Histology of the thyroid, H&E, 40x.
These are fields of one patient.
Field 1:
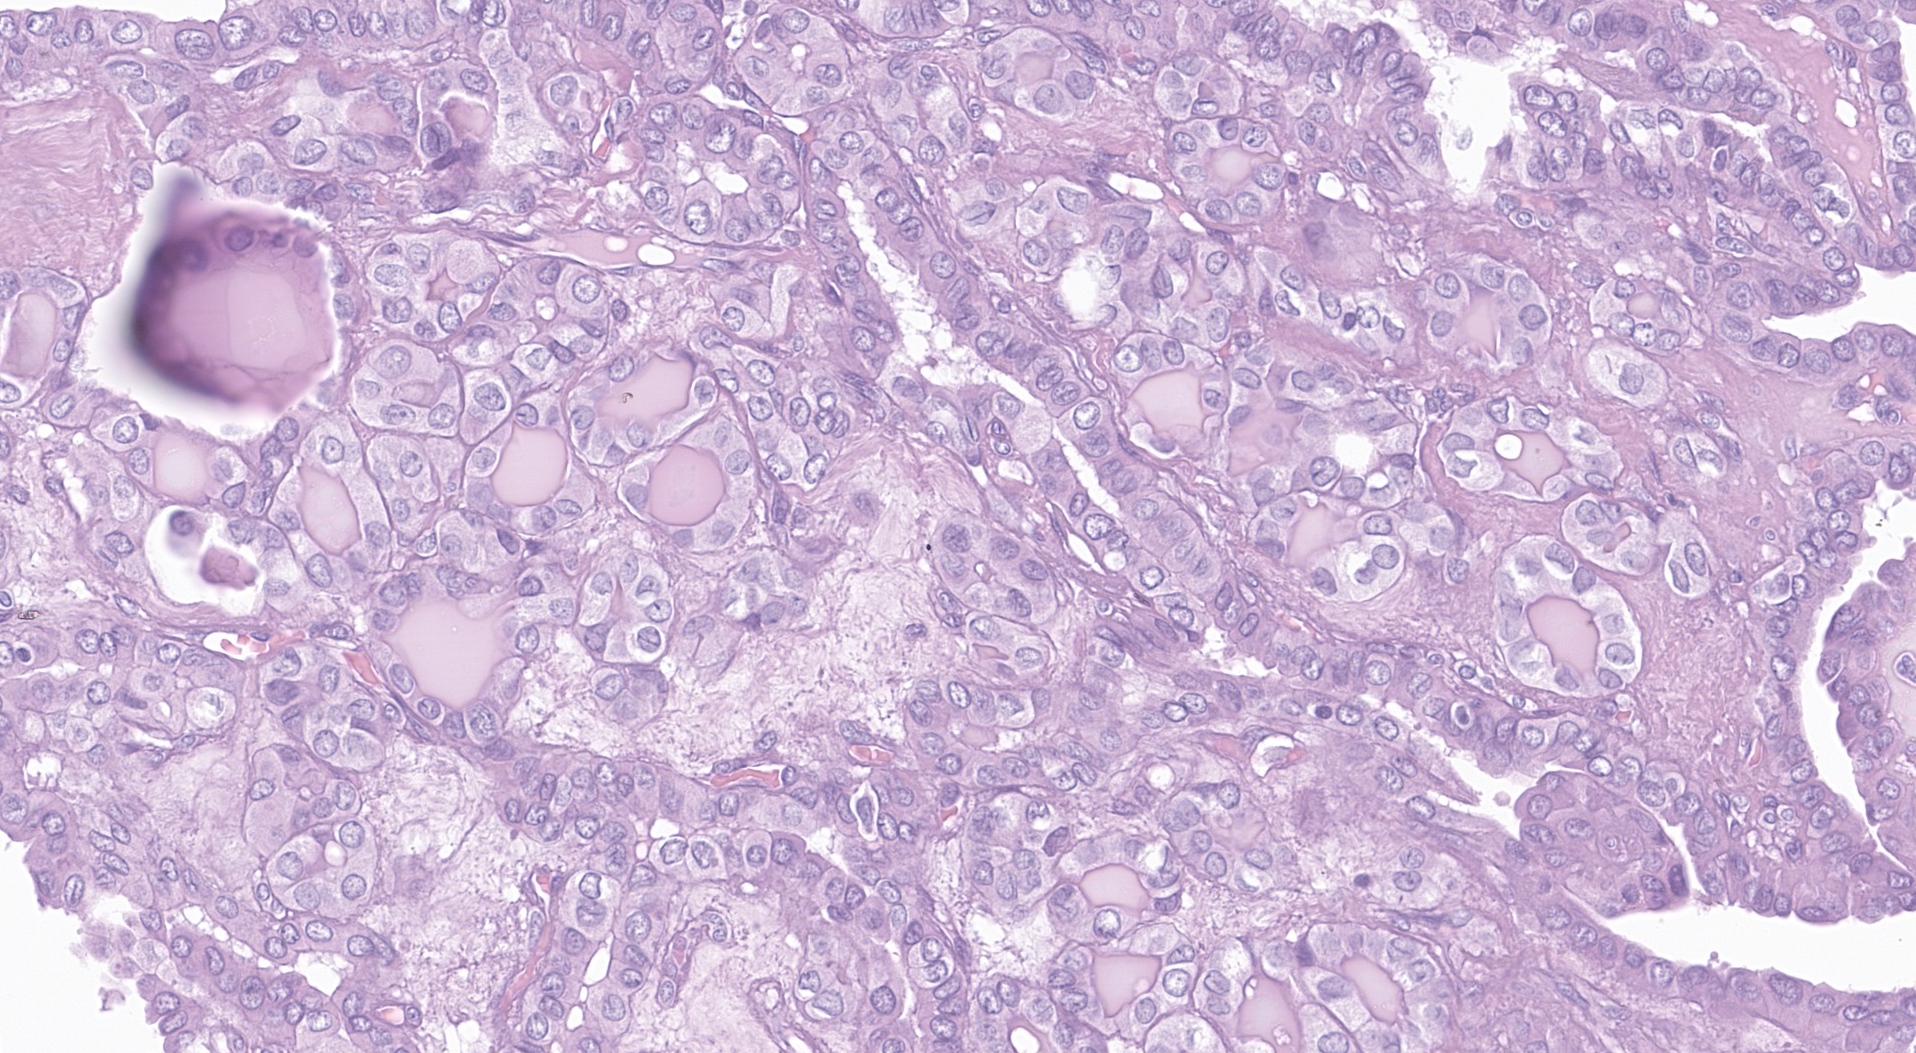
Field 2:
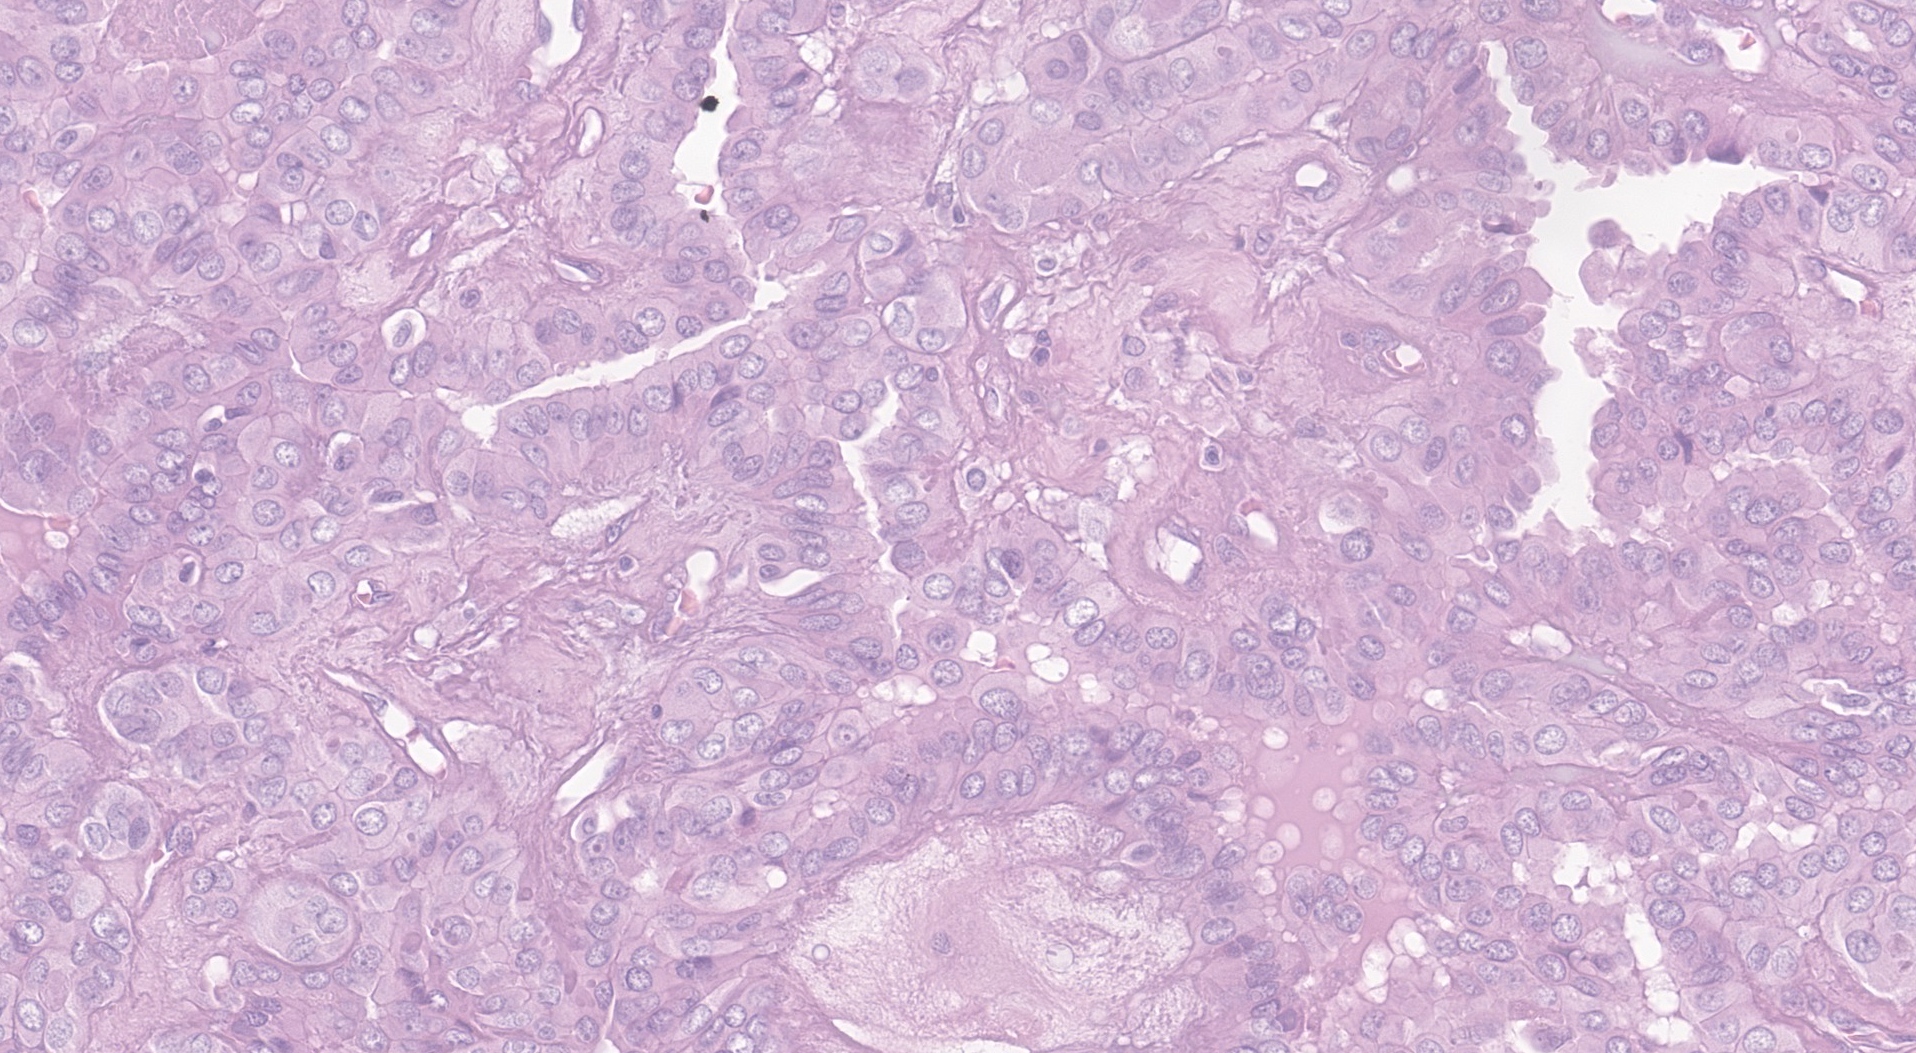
Field 1: features of papillary thyroid carcinoma.
Field 2: features of papillary thyroid carcinoma.